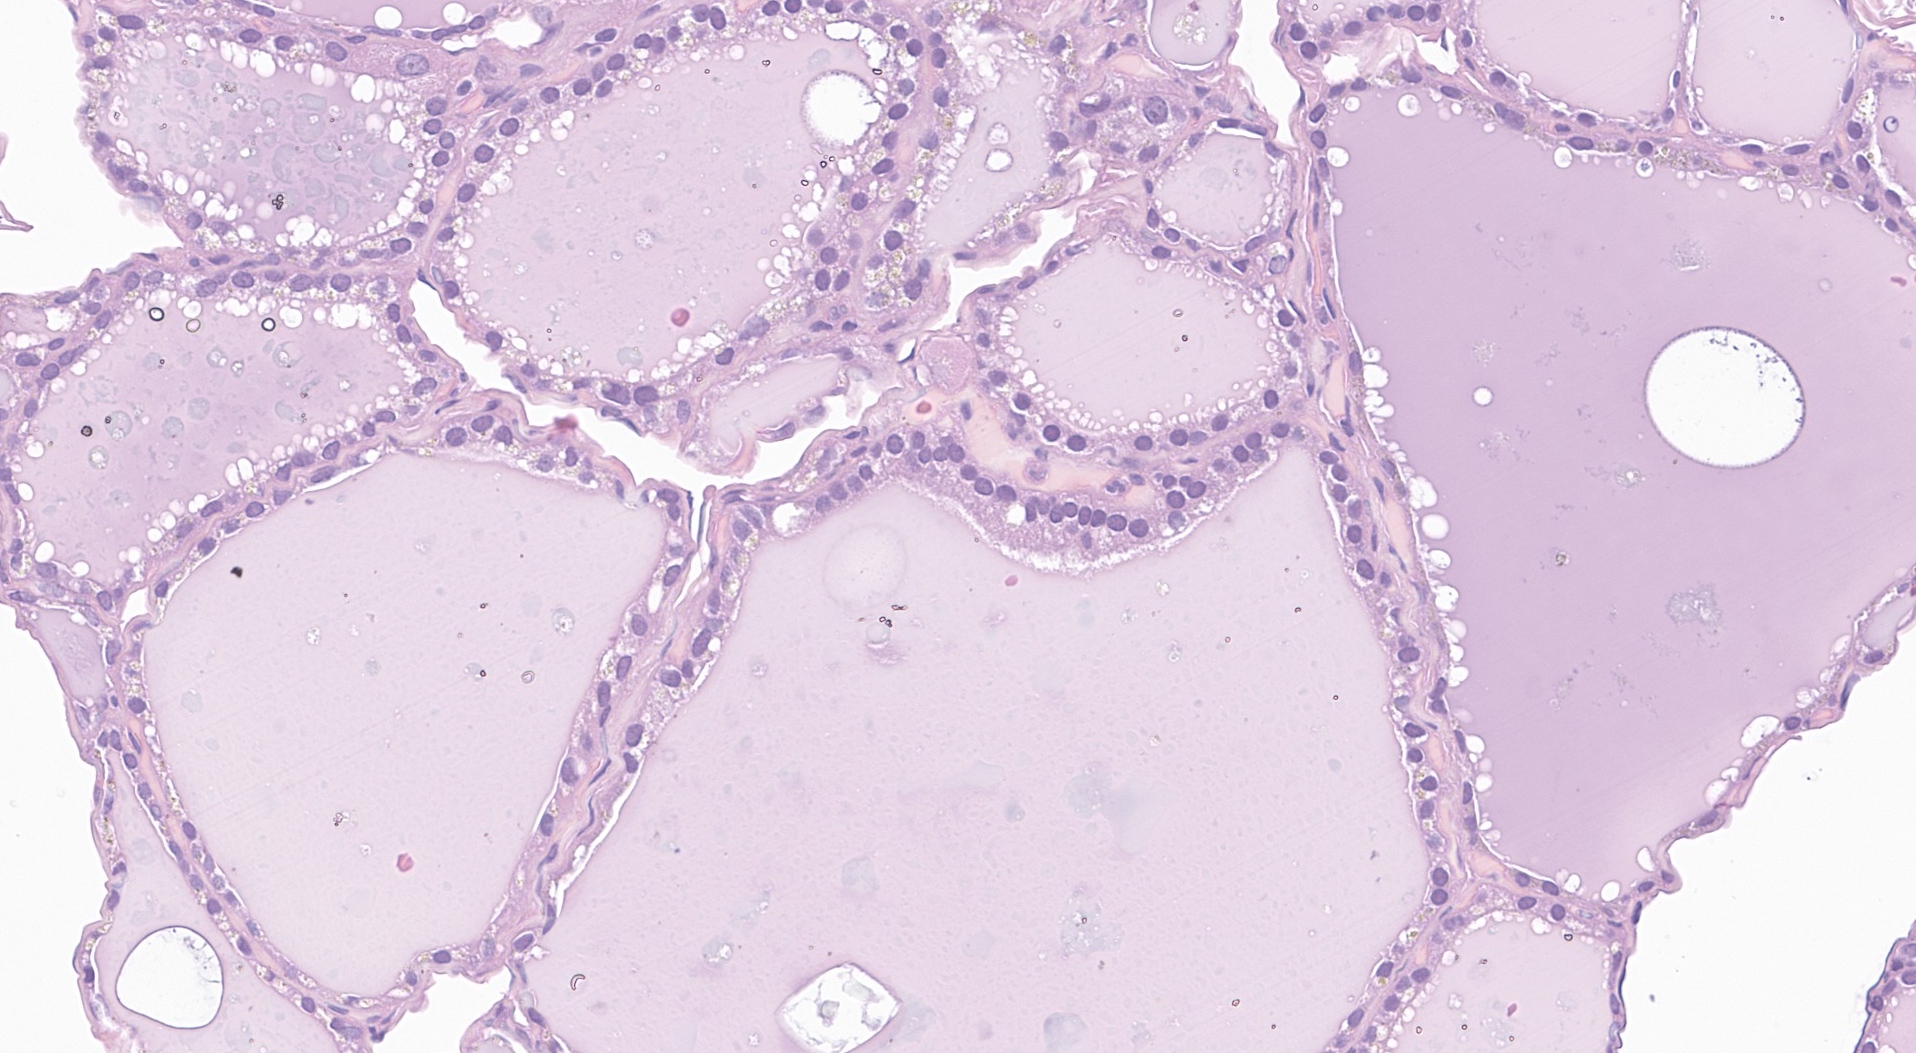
H&E section of a thyroid gland.
This thyroid tissue does not look like papillary carcinoma.